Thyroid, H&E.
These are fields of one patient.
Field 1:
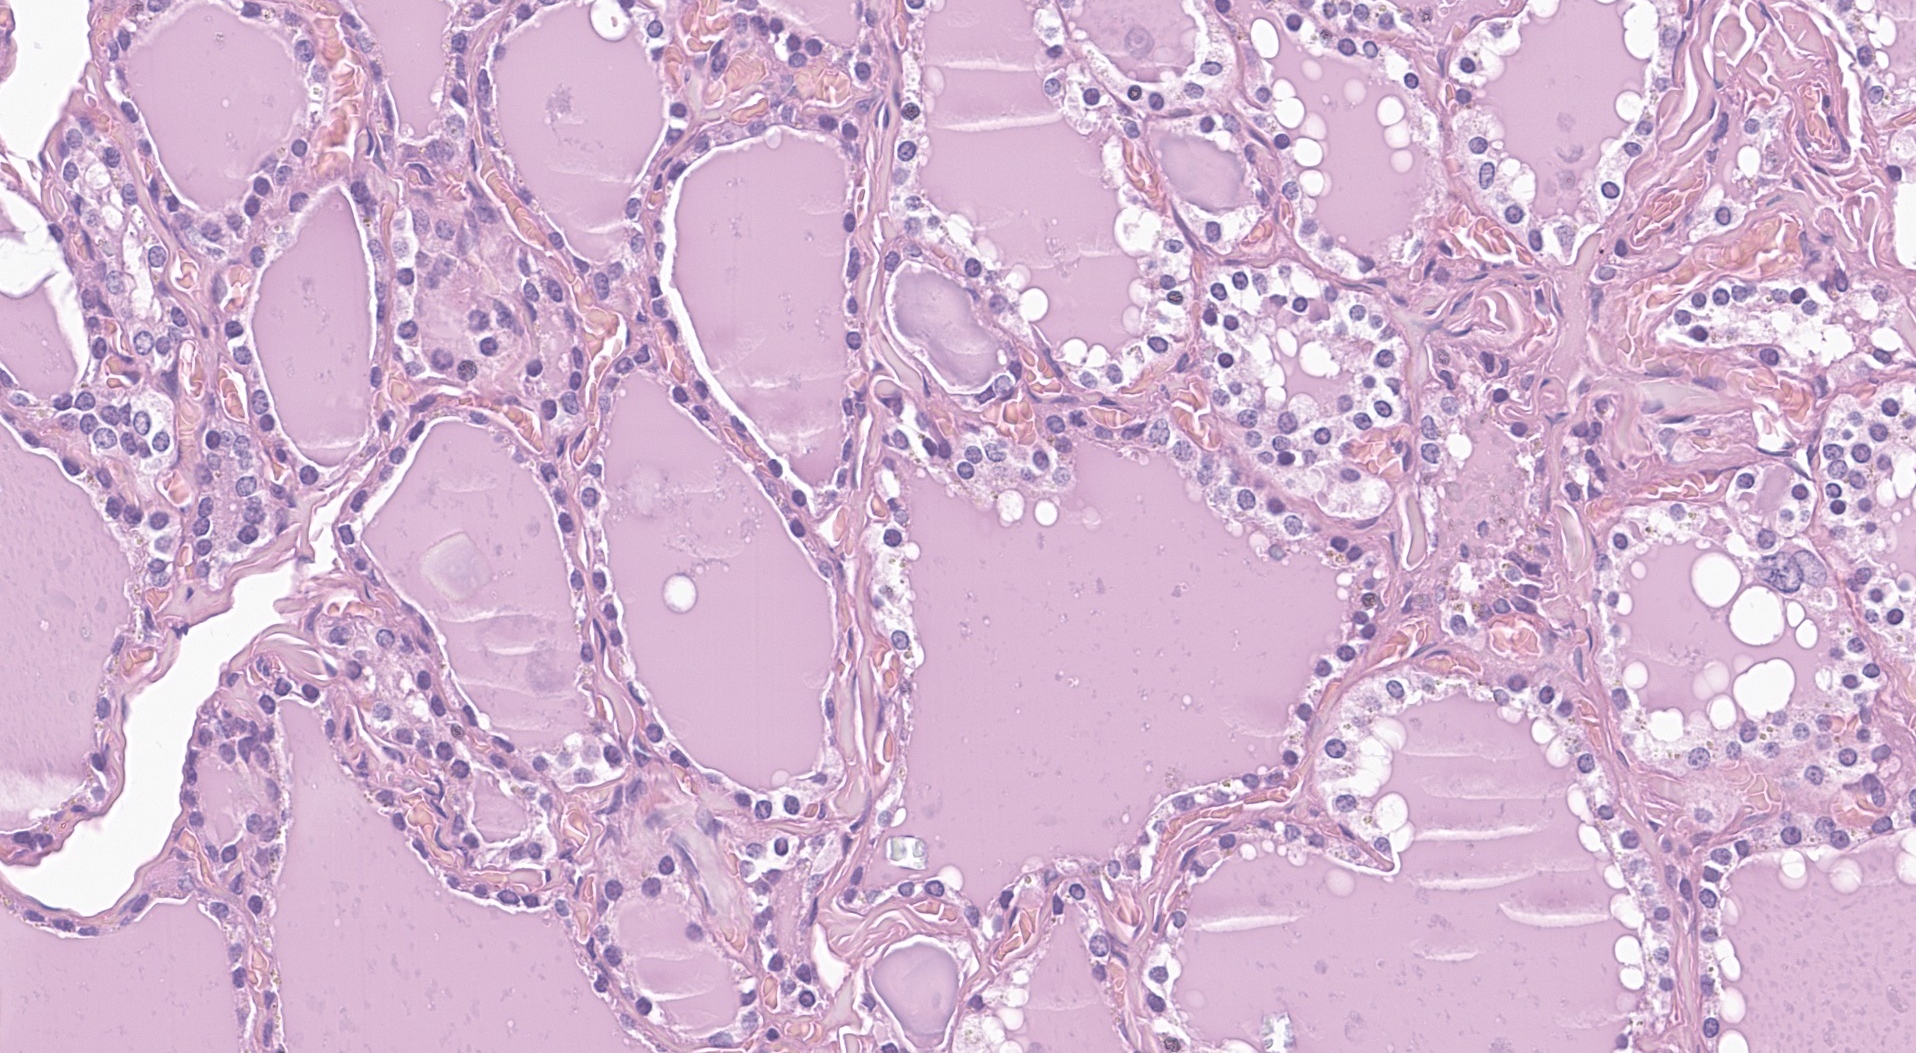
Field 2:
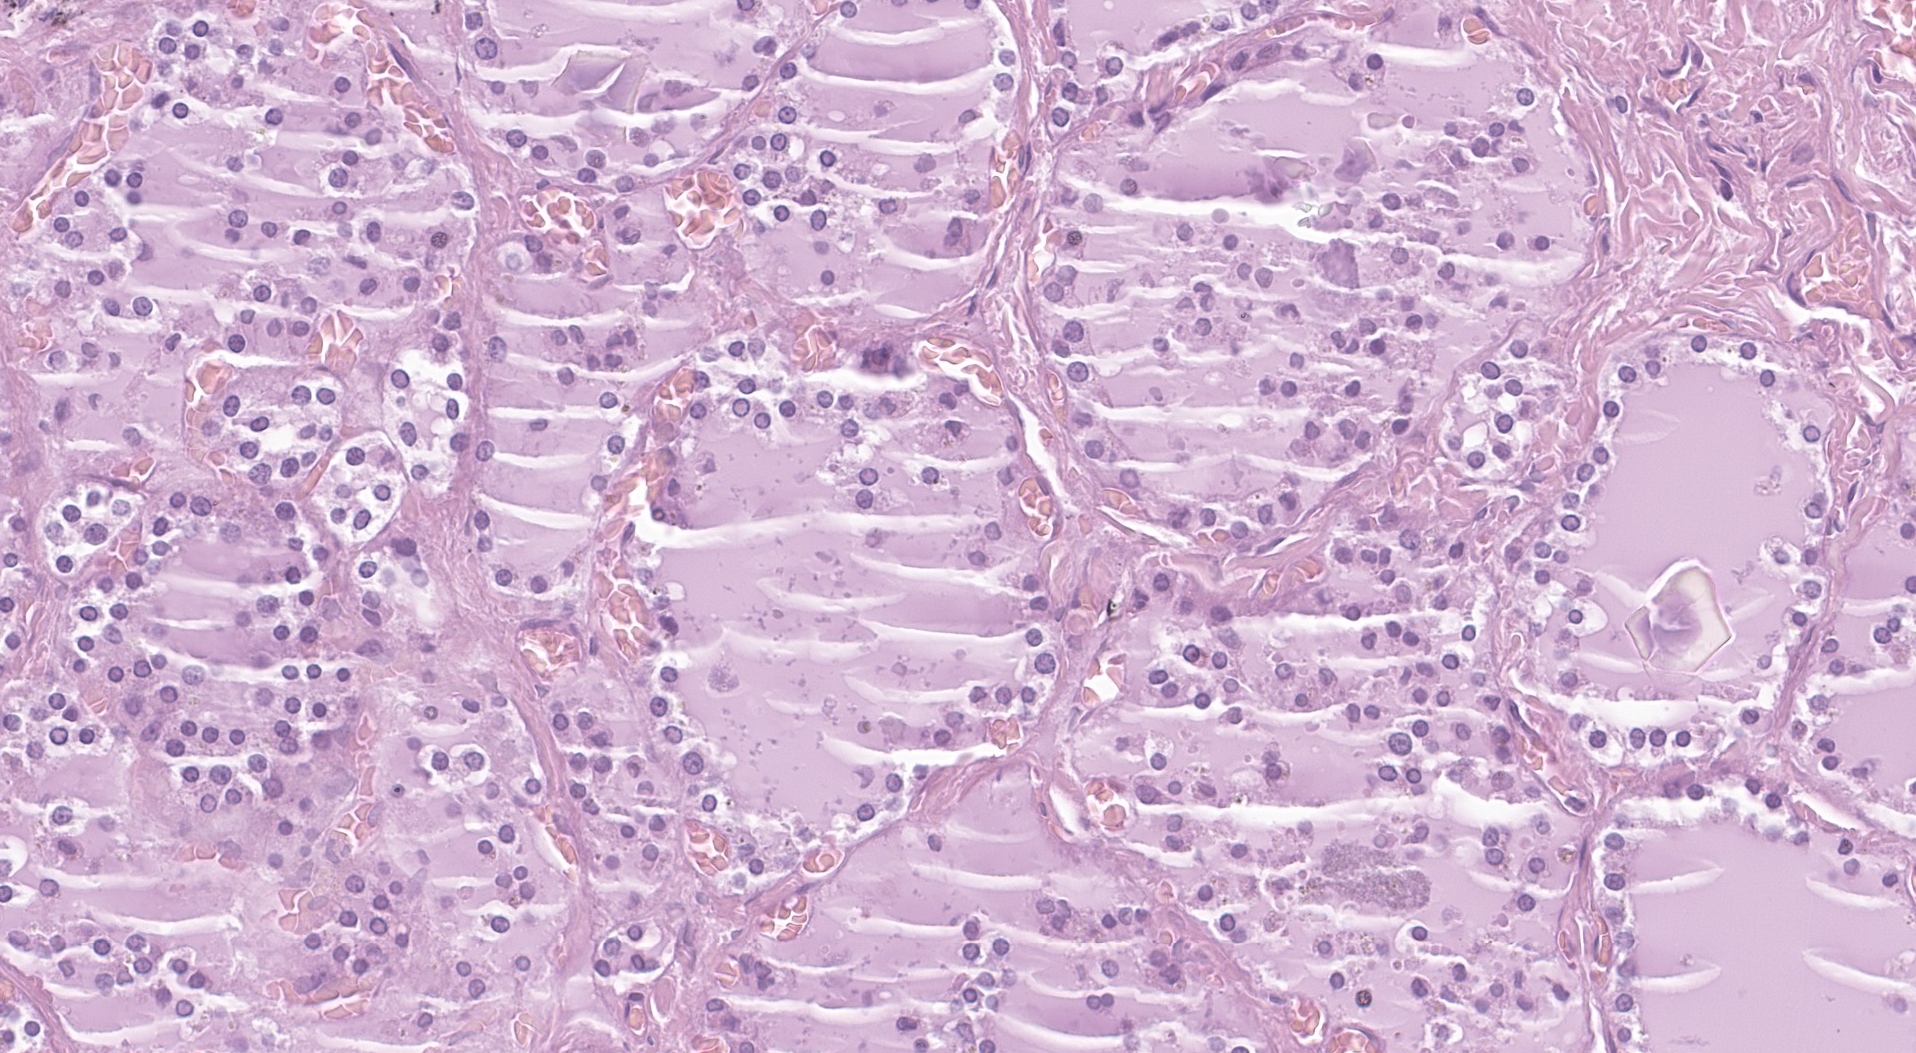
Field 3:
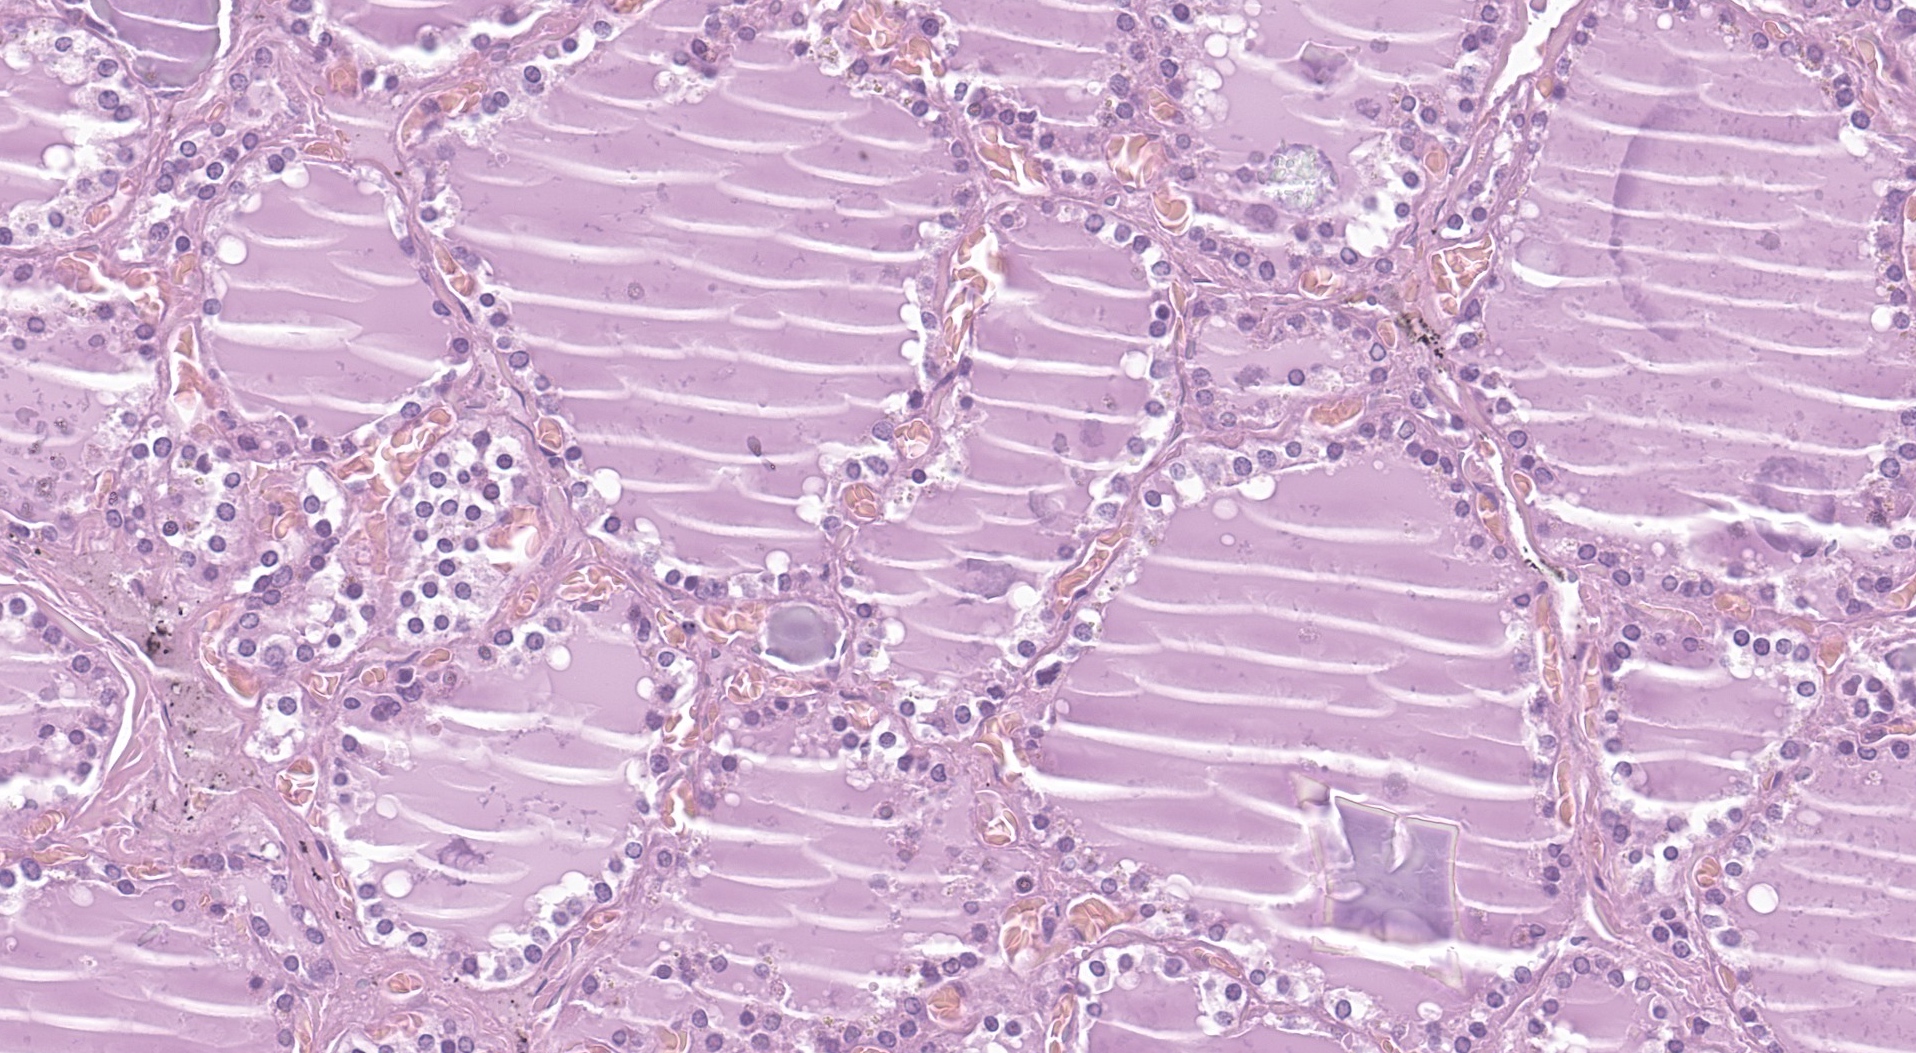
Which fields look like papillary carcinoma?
None of them.